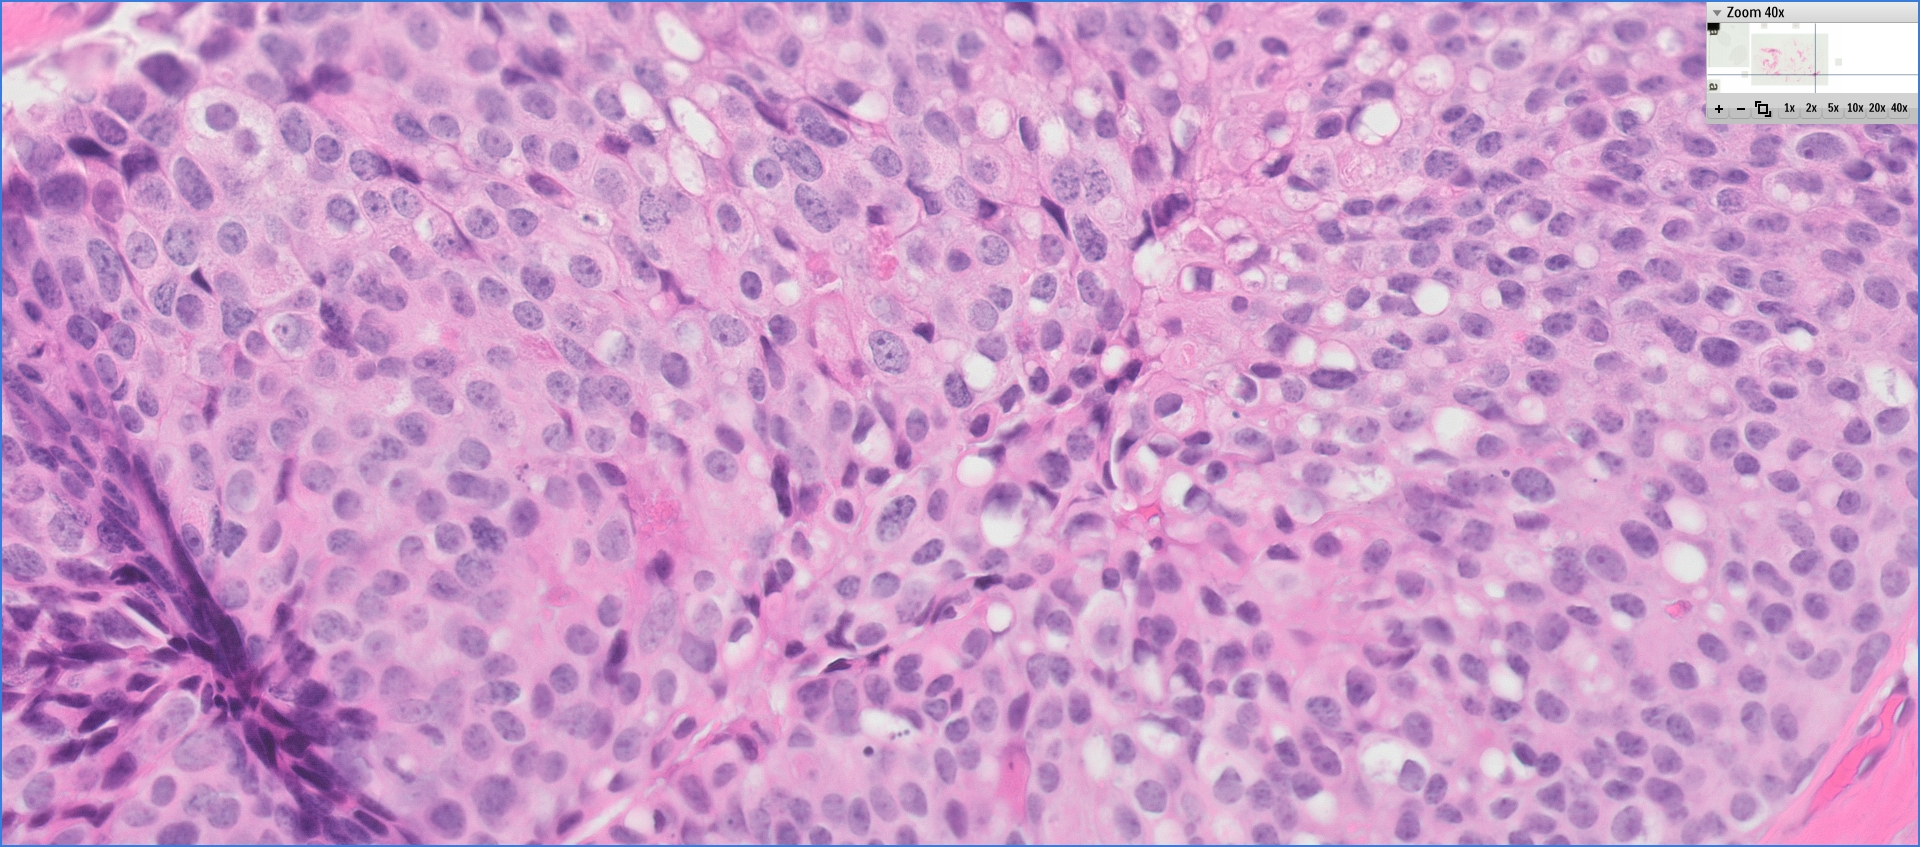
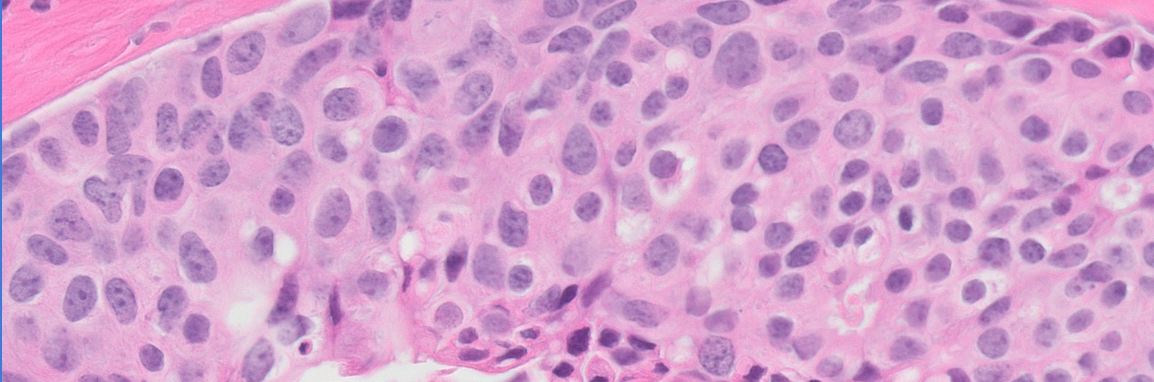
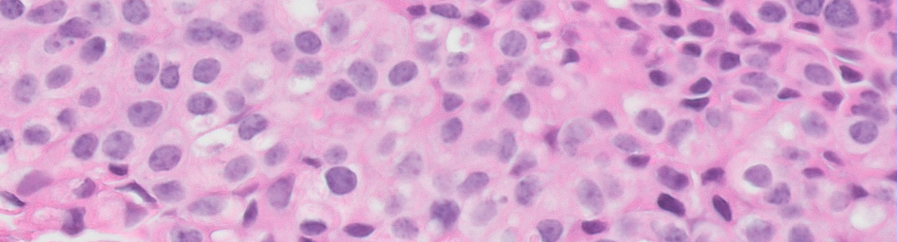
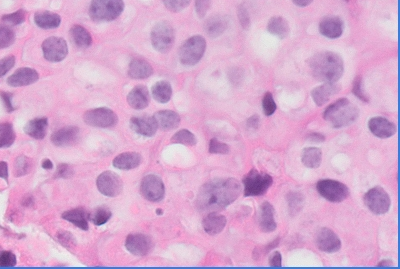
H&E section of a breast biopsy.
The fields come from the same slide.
Ducts shown: ductal carcinoma in situ (DCIS), intermediate nuclear grade.